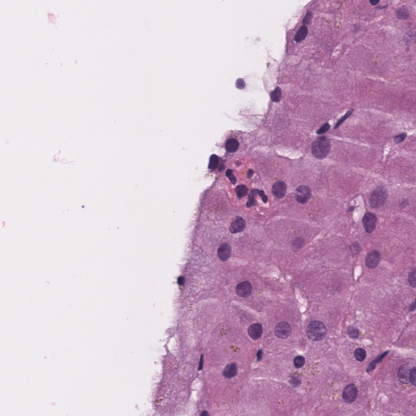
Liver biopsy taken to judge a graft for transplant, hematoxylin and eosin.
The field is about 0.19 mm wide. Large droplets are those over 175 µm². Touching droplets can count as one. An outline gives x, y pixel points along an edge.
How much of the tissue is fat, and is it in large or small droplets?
No fat droplets are marked in this field.